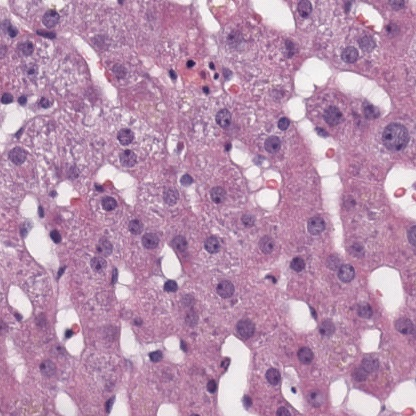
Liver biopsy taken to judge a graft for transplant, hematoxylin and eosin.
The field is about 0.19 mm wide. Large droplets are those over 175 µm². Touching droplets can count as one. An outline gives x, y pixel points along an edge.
Fat droplets take up under 0.5% of the tissue in this field, only small droplets, 4 in all.